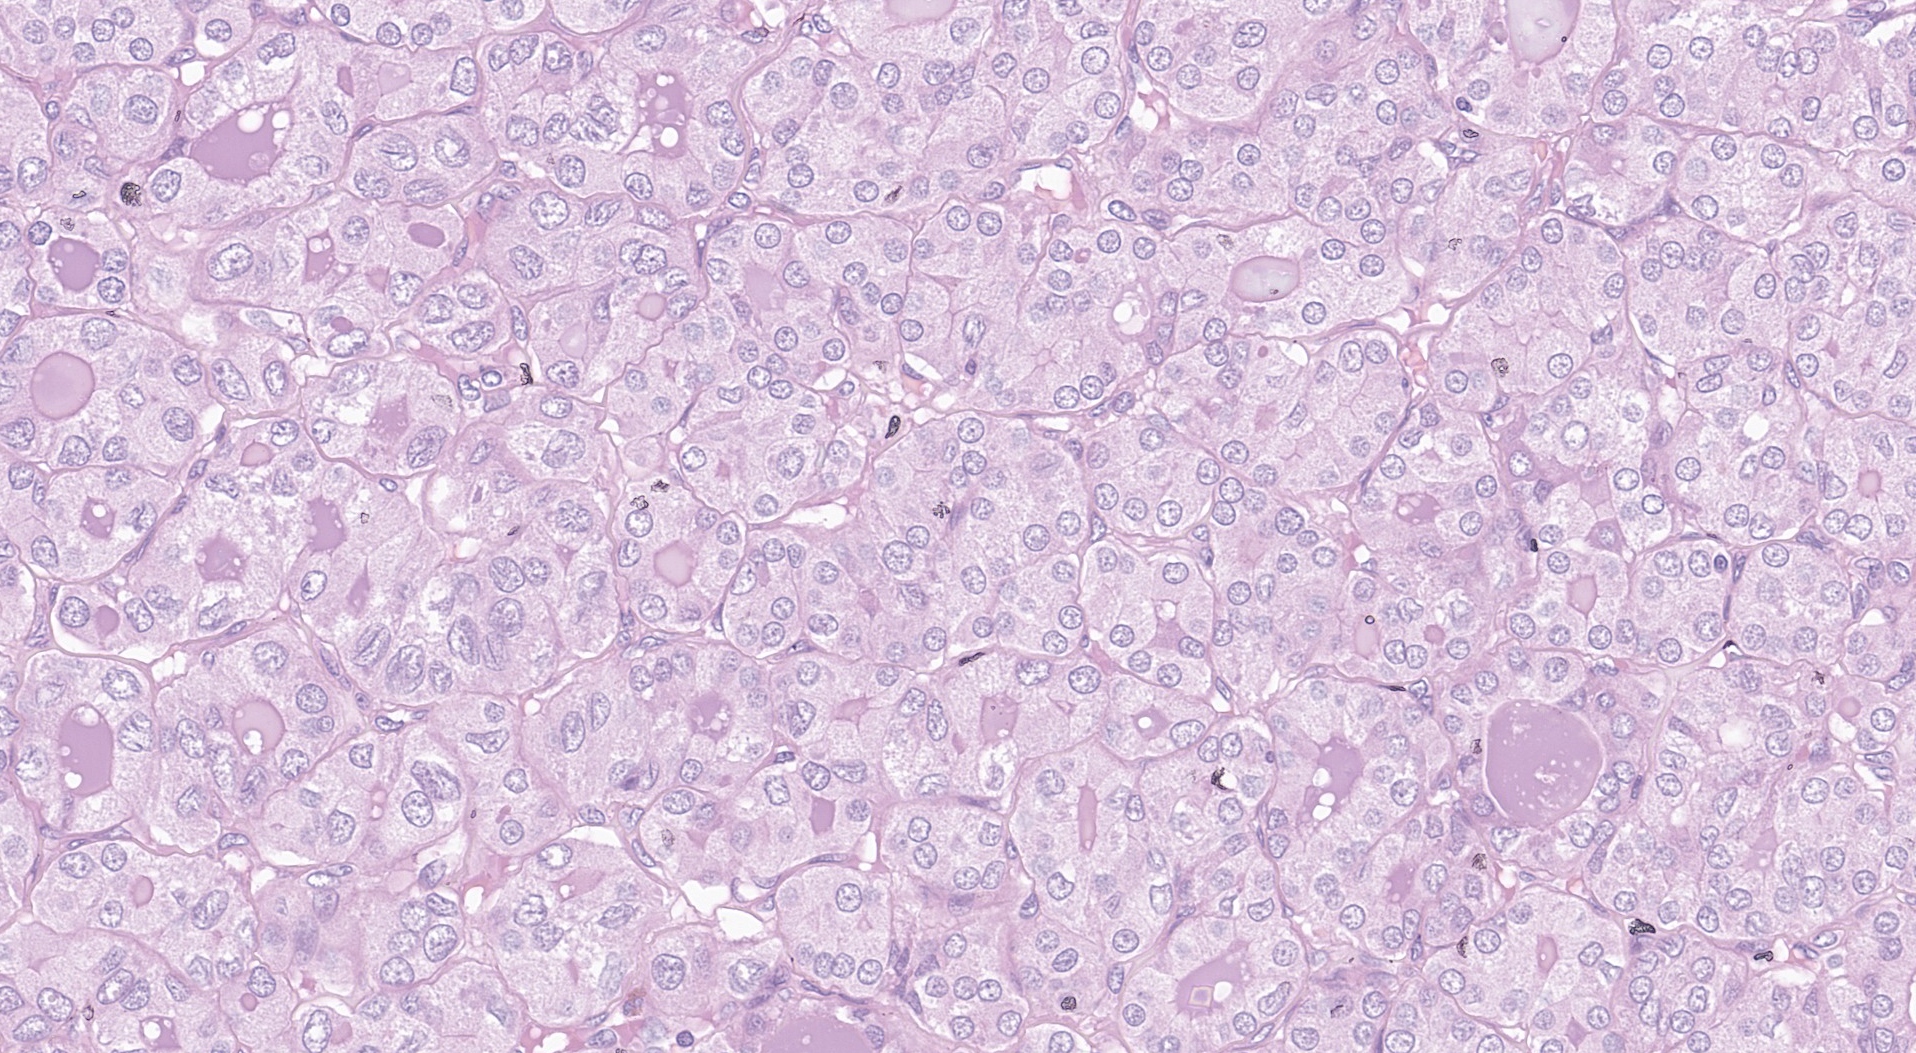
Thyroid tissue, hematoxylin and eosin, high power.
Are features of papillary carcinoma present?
Yes. The appearance is that of papillary thyroid carcinoma.